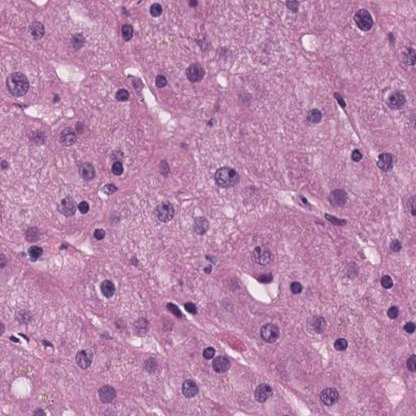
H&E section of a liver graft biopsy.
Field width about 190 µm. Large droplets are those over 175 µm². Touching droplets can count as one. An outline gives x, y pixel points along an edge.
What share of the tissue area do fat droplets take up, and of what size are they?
Under 0.5%.
Only small droplets, 7 in all.